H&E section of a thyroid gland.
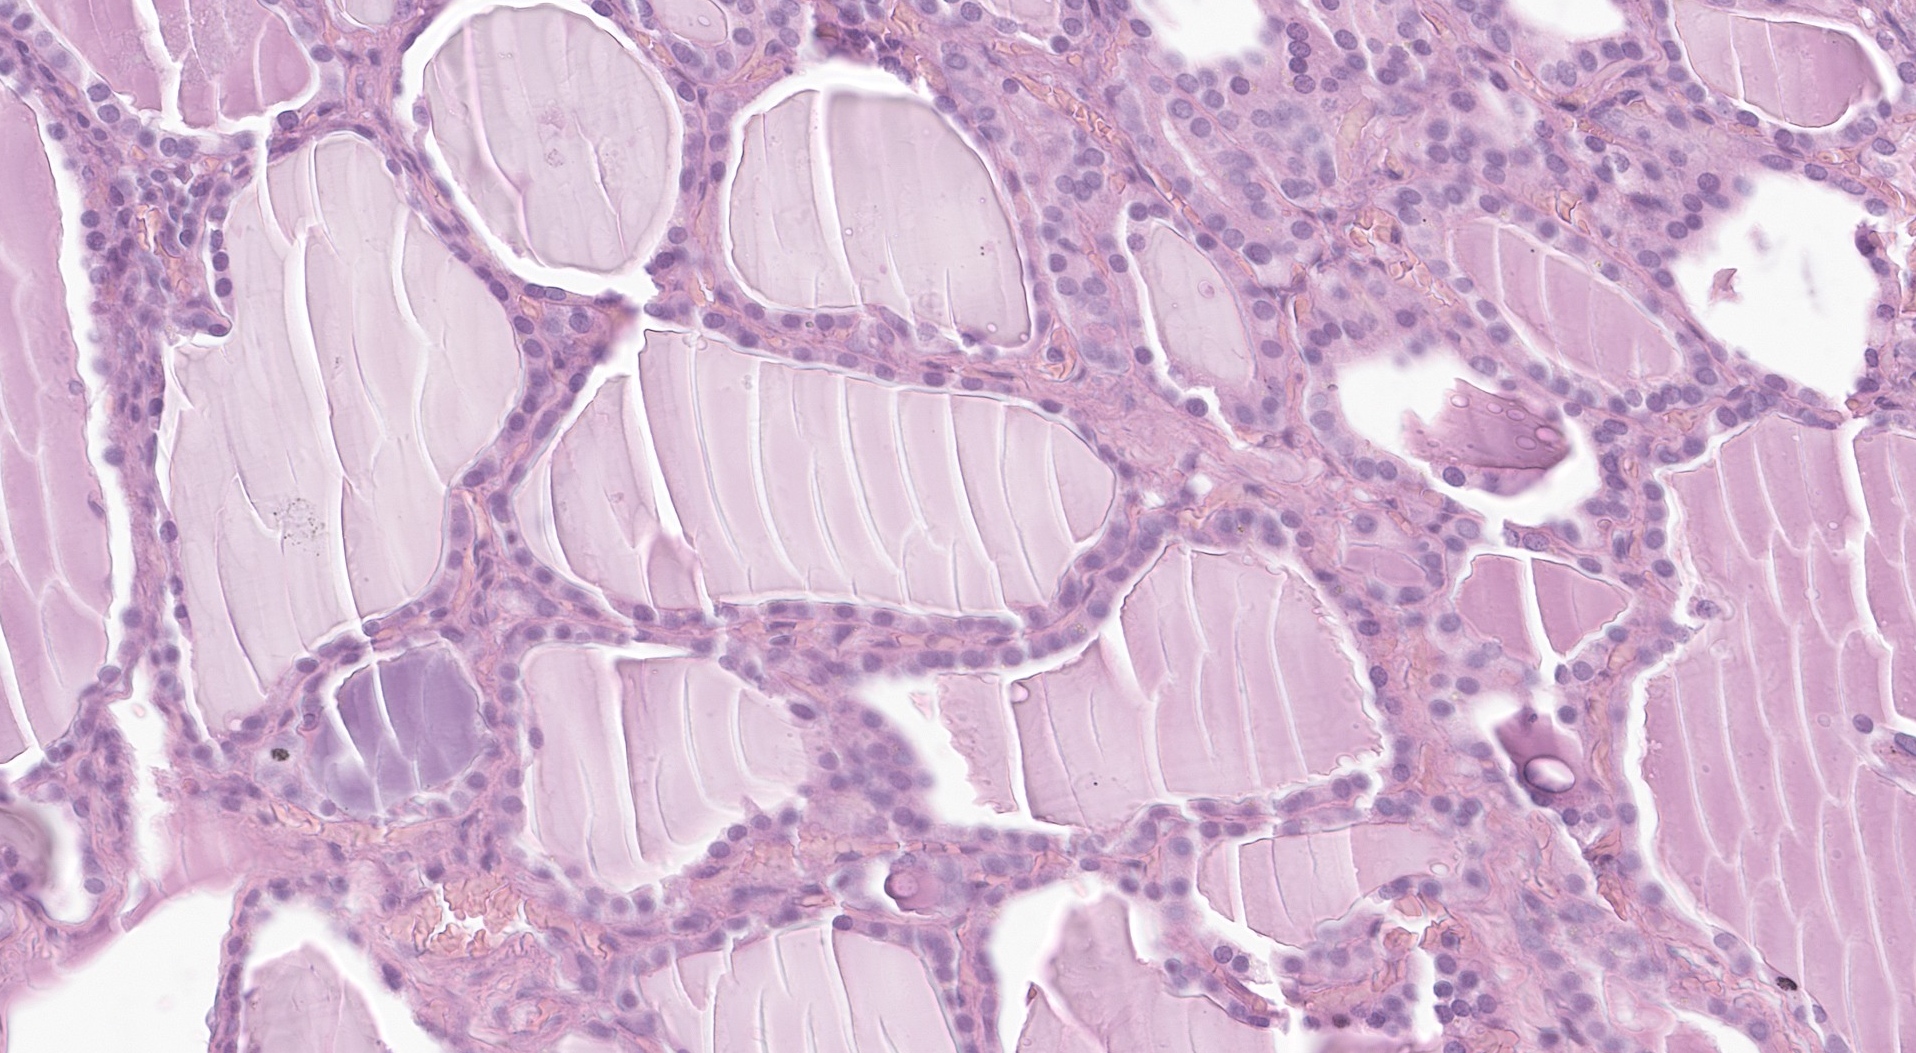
Microscopy: no sign of papillary carcinoma.